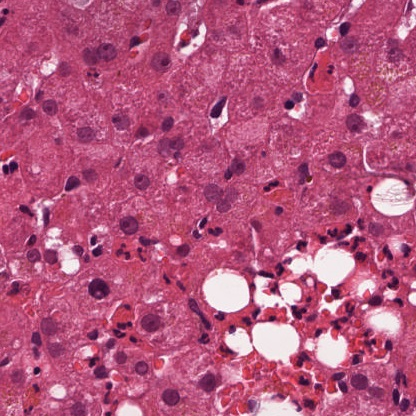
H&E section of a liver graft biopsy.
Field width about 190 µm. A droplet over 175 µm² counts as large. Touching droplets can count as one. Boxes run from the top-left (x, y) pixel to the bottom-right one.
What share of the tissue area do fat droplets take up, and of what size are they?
About 5%.
A mix of large and small droplets: 4 large fat droplets (about 3% of the tissue) and about 20 small fat droplets.